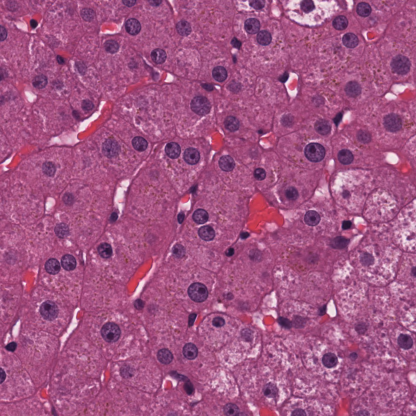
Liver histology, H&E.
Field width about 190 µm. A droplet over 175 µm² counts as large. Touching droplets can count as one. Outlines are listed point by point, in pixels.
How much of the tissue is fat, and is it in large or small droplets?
Under 0.5%.
A single small droplet.